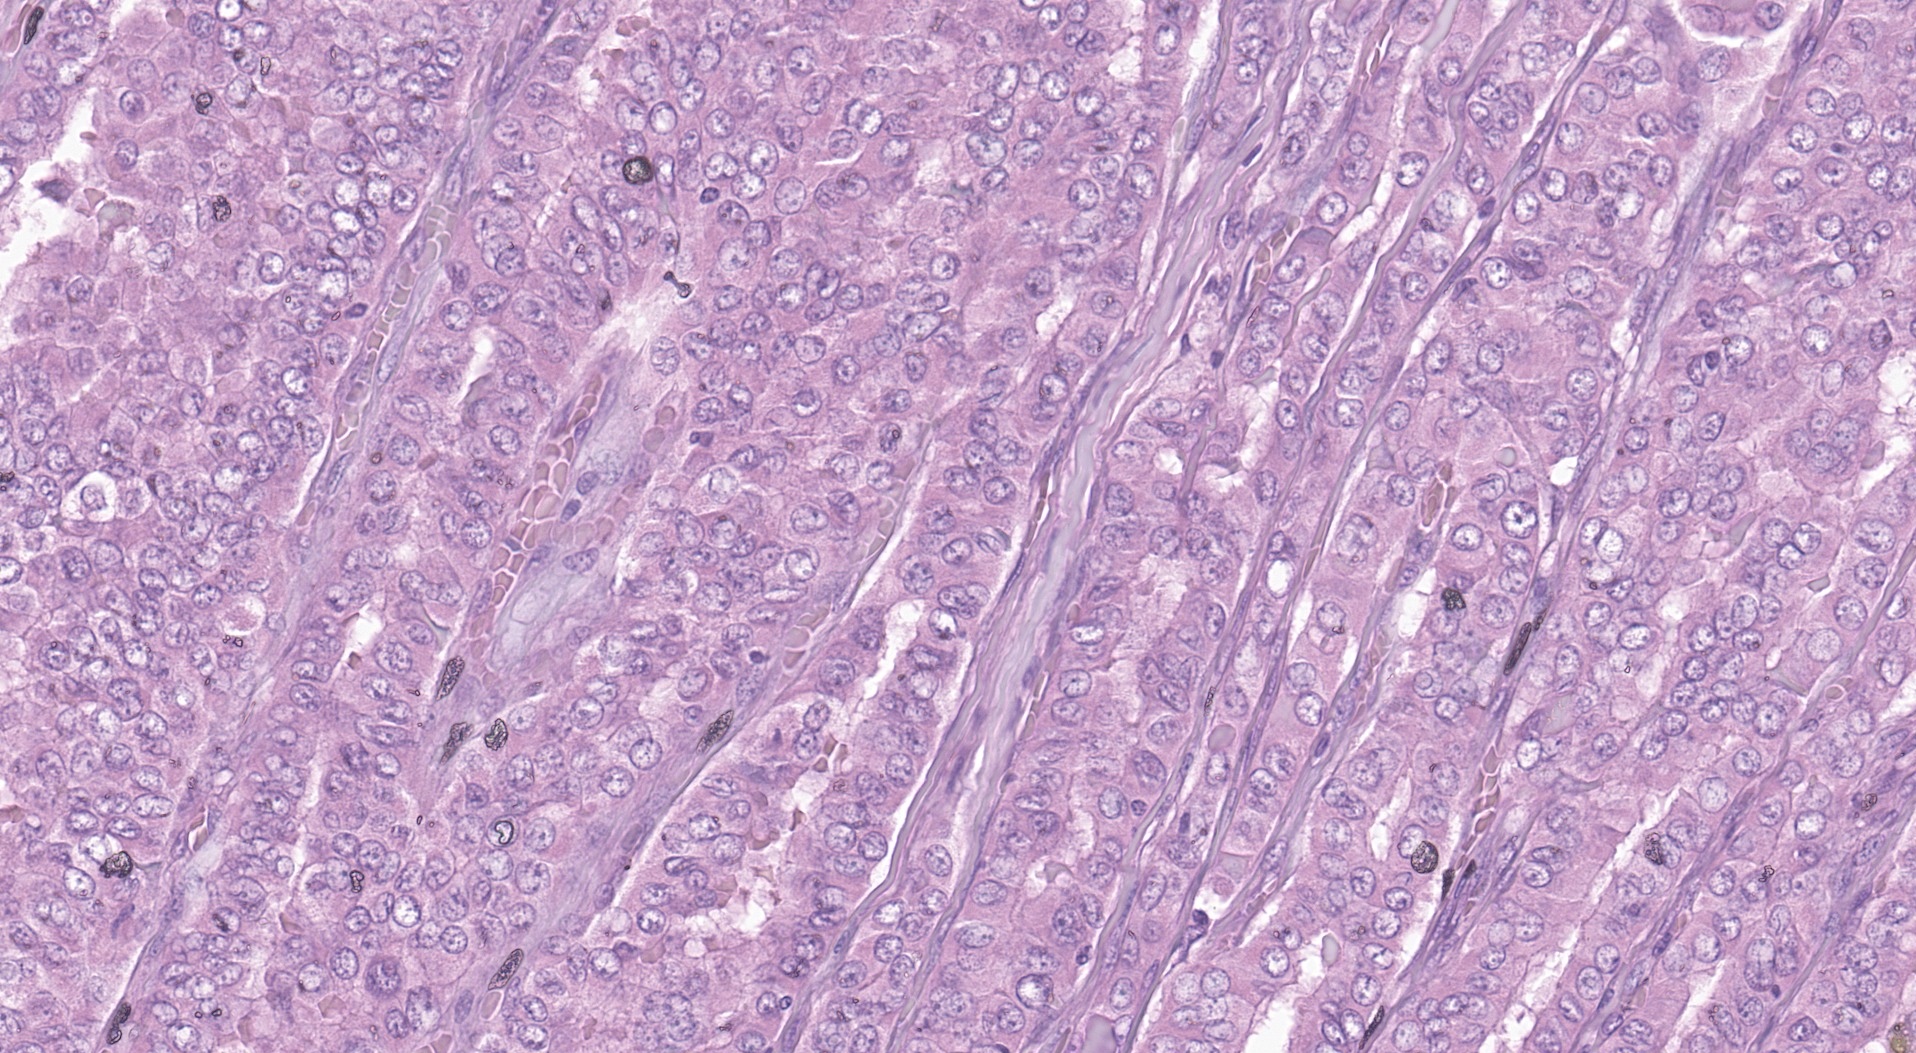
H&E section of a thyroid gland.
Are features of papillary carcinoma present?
Yes. The findings are consistent with papillary carcinoma of the thyroid.